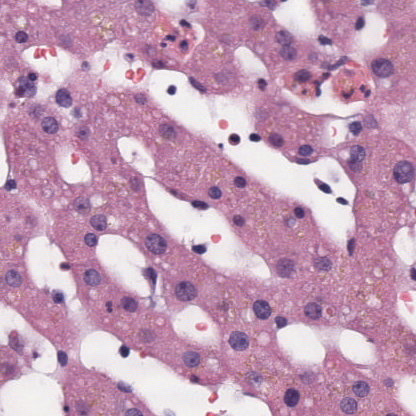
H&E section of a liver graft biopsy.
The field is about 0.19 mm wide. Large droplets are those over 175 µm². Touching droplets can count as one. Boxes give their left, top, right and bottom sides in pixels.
Fat droplets take up about 0.7% of the tissue in this field, only small droplets, about 15 in all.